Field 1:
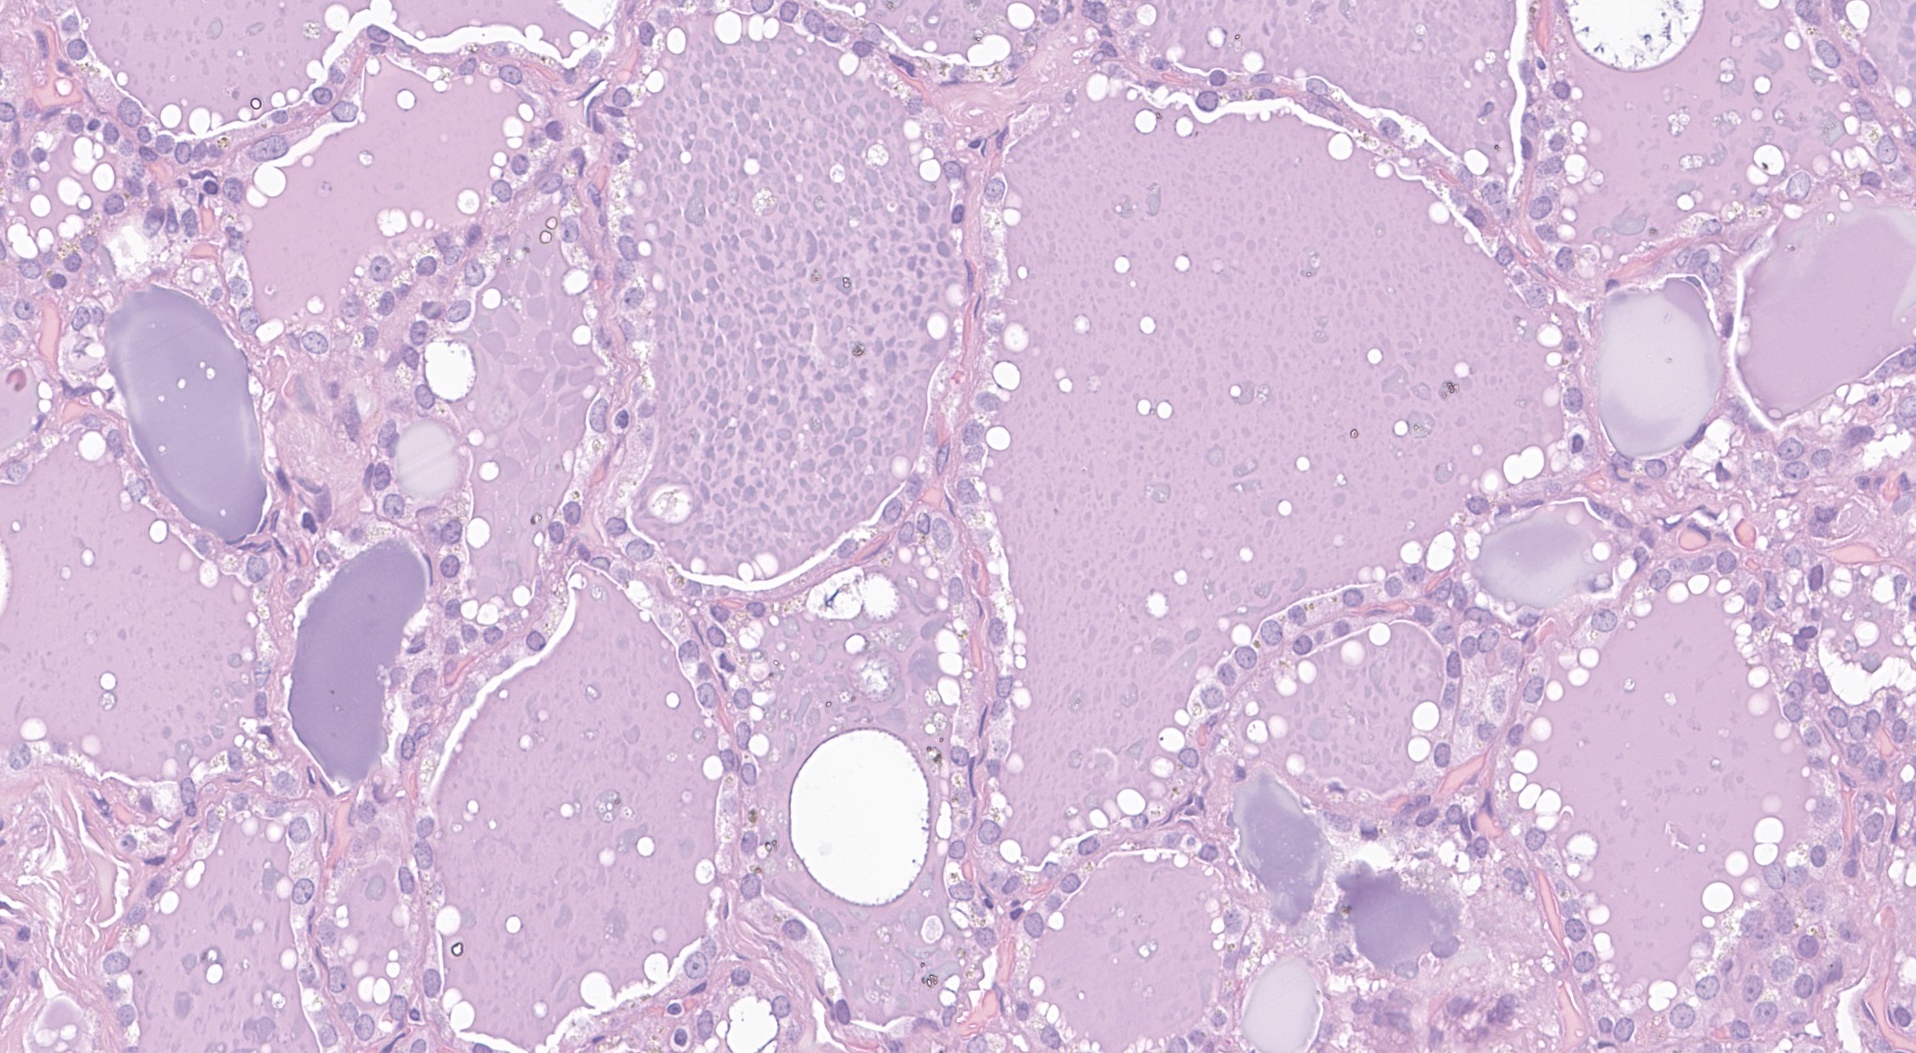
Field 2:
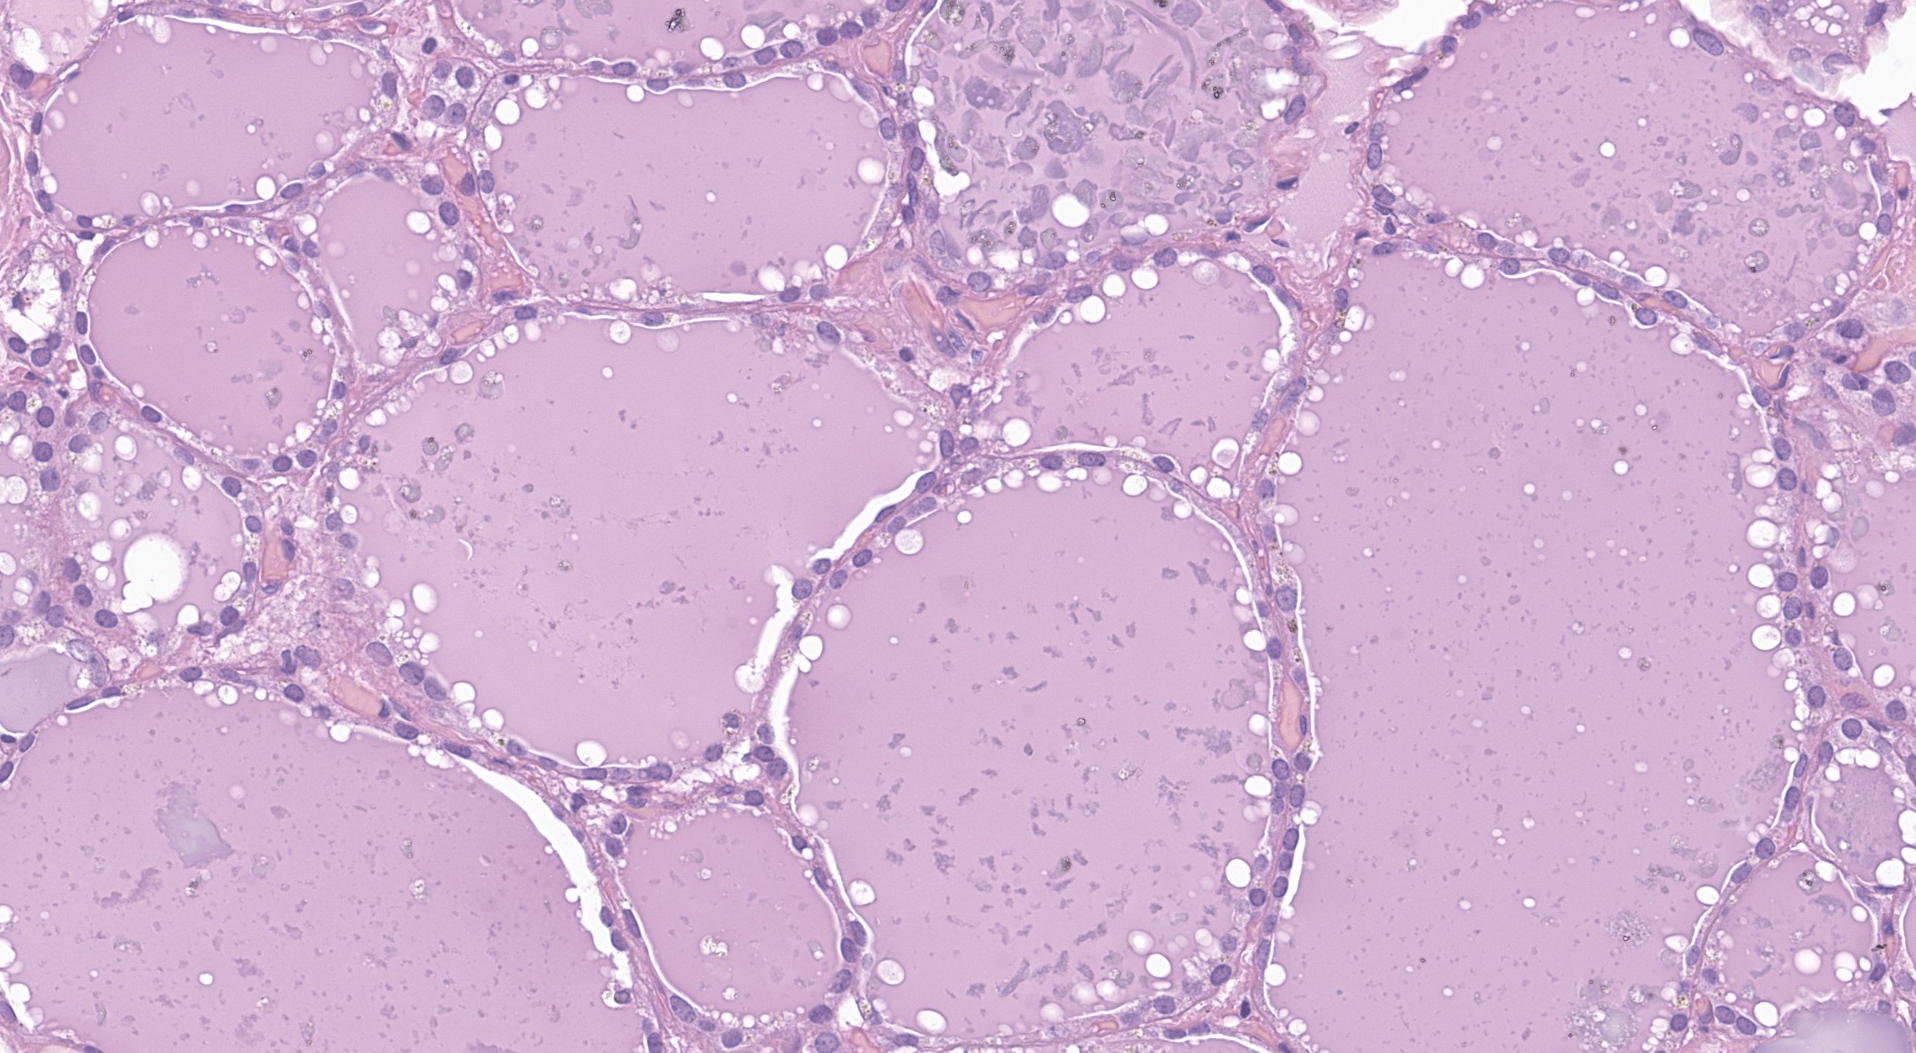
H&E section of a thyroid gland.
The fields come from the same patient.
Microscopy: no sign of papillary carcinoma.